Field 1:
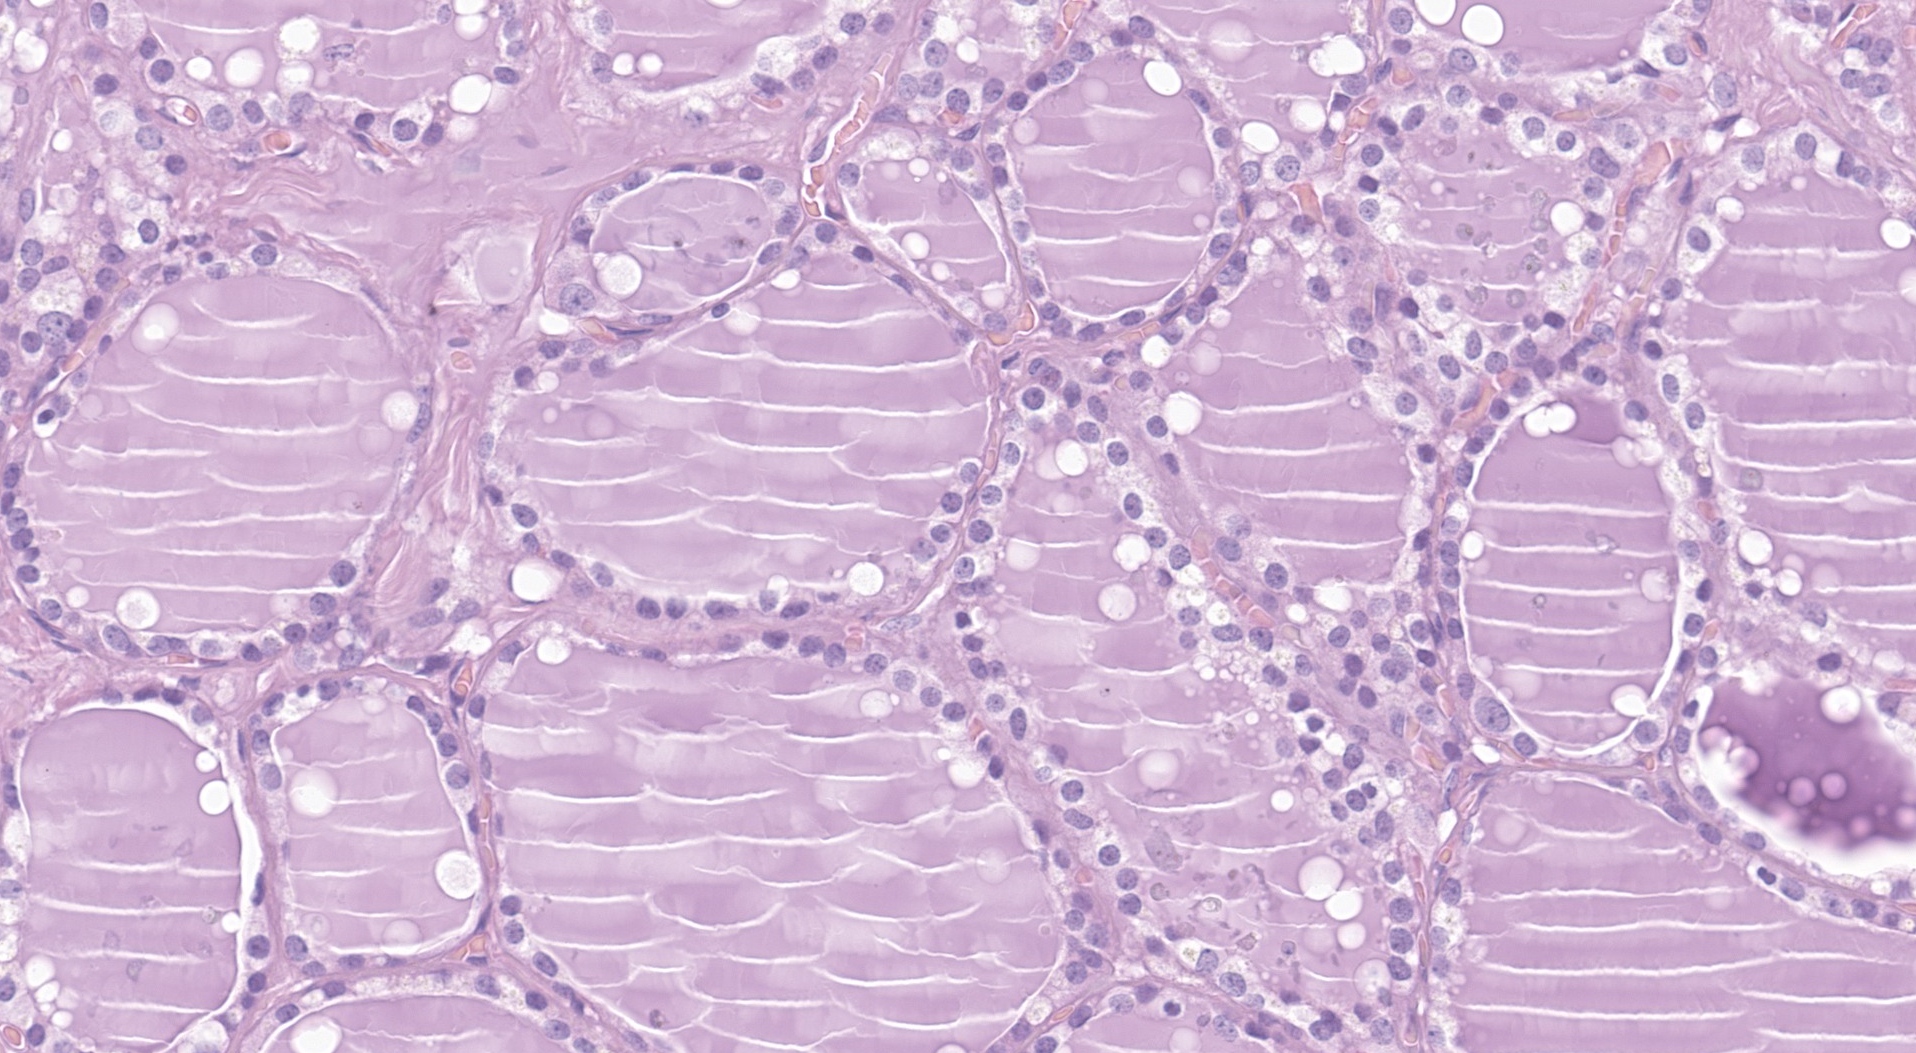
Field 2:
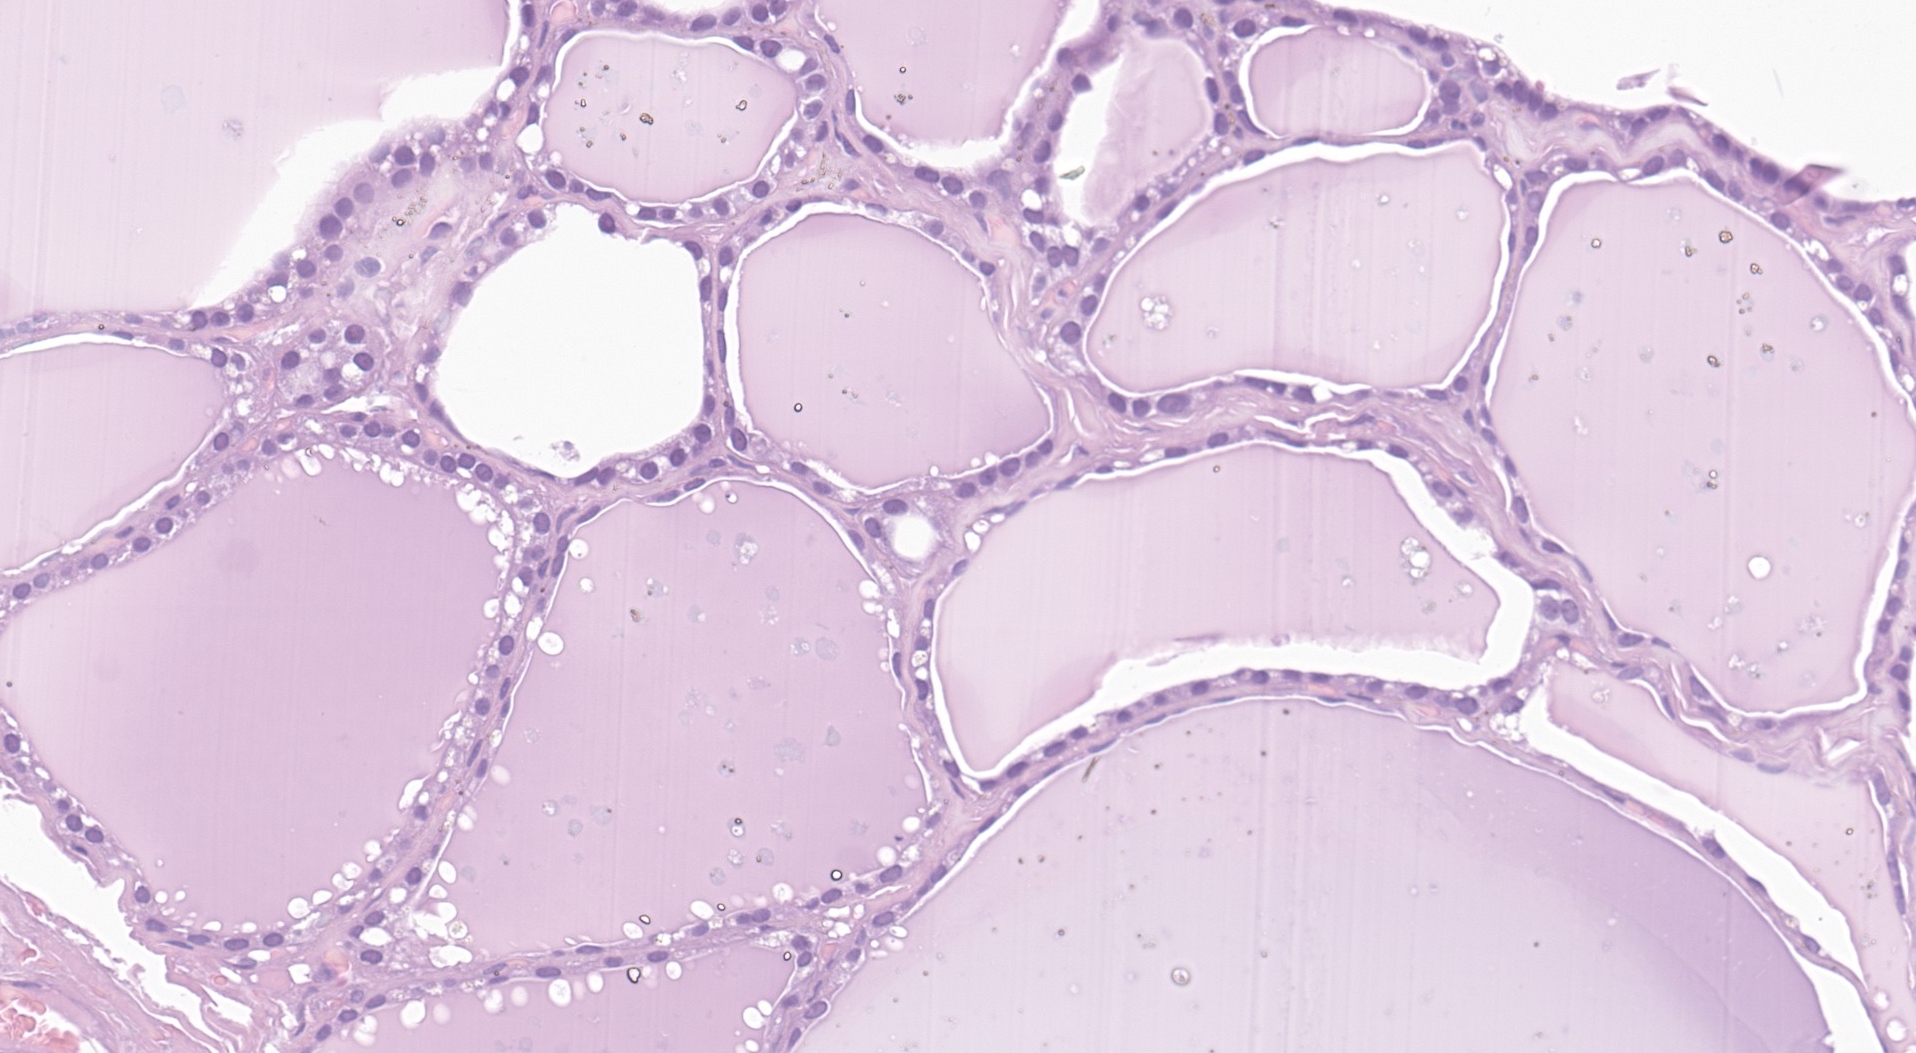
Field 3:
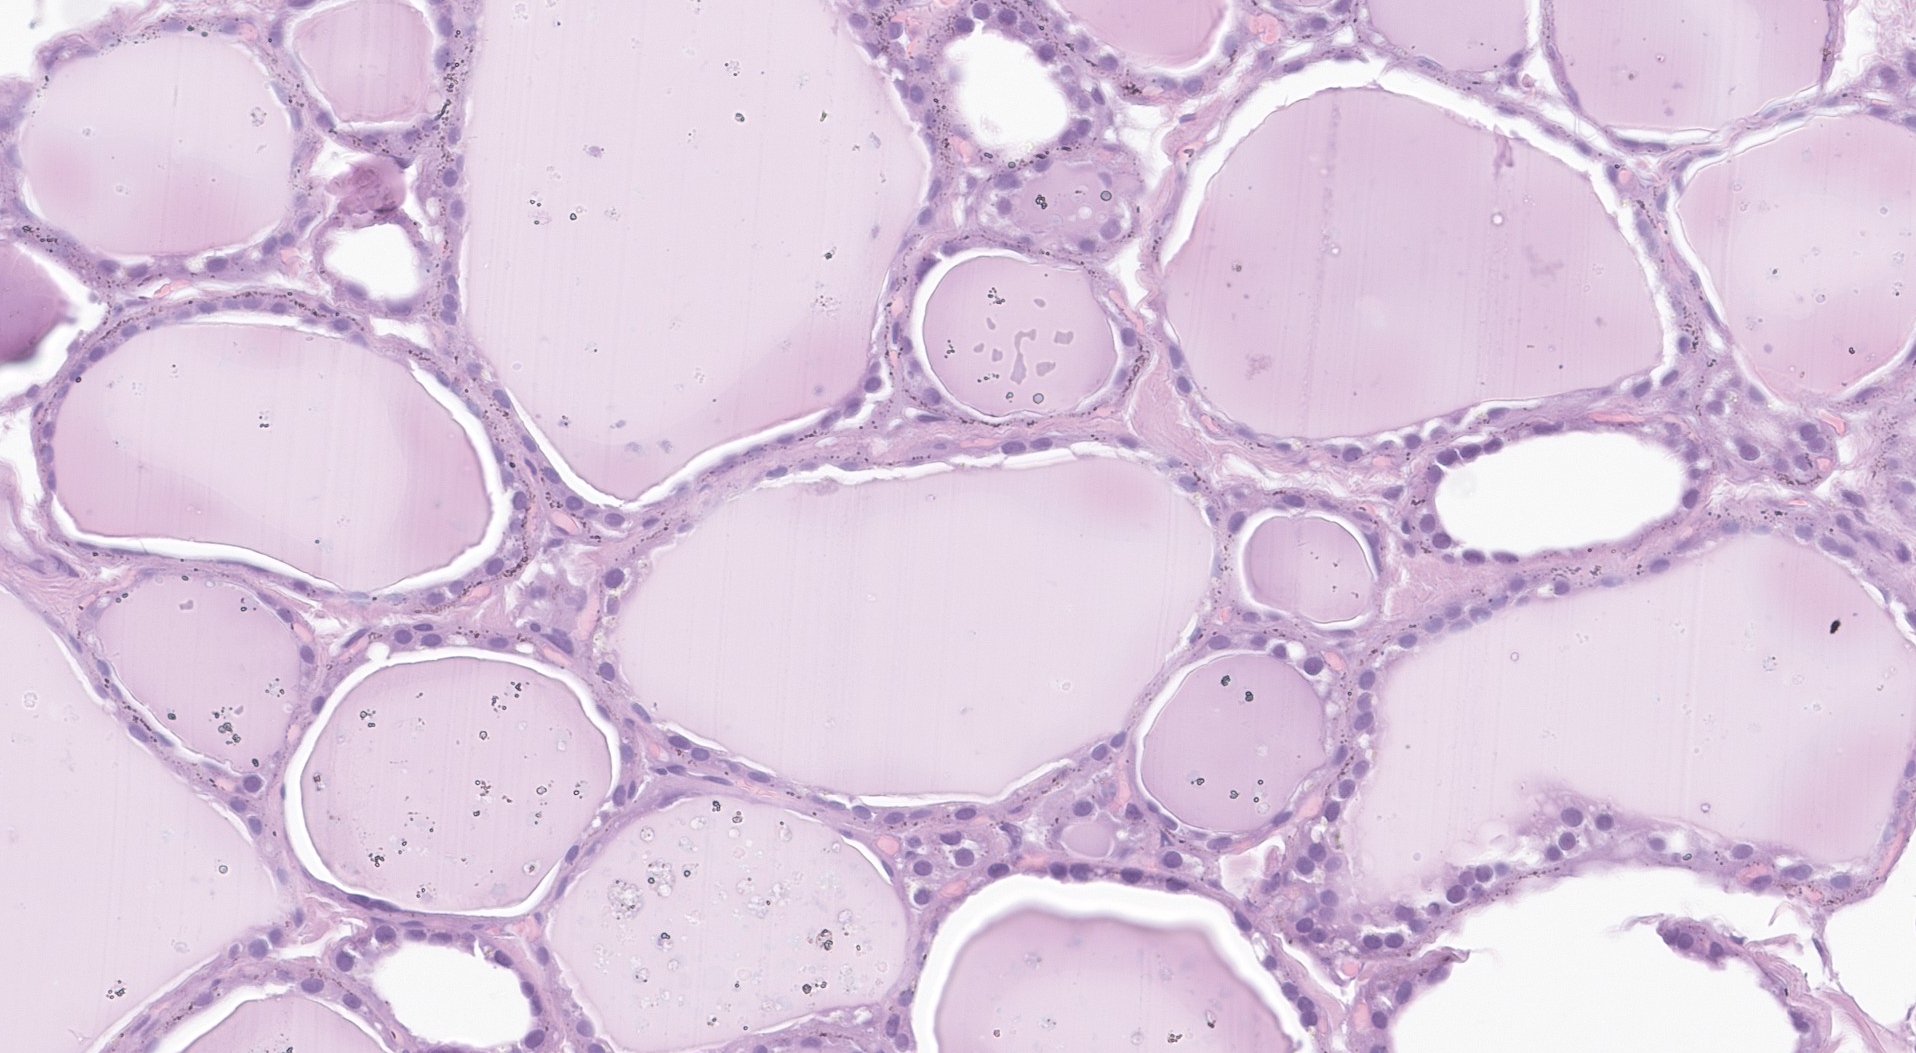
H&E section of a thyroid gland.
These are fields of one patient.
Features of papillary thyroid carcinoma are not seen.